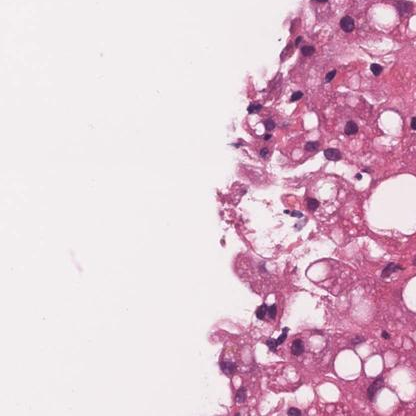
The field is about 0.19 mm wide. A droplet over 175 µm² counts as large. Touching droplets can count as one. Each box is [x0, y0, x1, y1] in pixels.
Liver biopsy taken to judge a graft for transplant, hematoxylin and eosin.
Steatosis: about 10% of the tissue area
Pattern: a mix of large and small droplets
Droplets: 1 large droplet (about 3% of the tissue) and about 20 small droplets